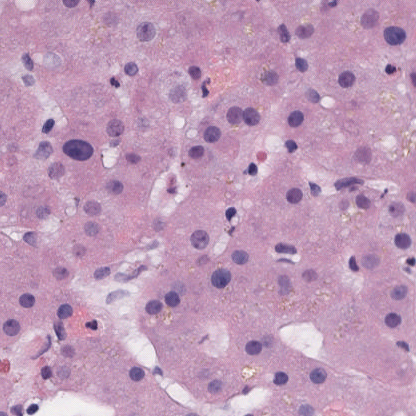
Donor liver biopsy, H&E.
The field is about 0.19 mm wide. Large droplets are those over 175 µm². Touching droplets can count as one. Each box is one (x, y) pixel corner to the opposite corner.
Fat droplets take up under 0.5% of the tissue in this field, only small droplets, 8 in all.